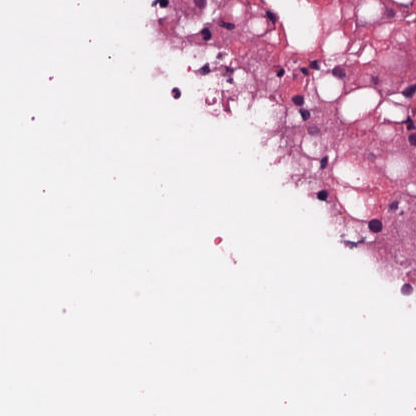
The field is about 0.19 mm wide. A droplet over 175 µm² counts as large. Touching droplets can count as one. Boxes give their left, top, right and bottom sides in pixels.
H&E section of a liver graft biopsy.
Steatosis: about 8% of the tissue area
Pattern: a mix of large and small droplets
Droplets: 1 large fat droplet (about 3% of the tissue) and 9 small fat droplets
Large fat droplet:
left=337, top=92, right=404, bottom=123